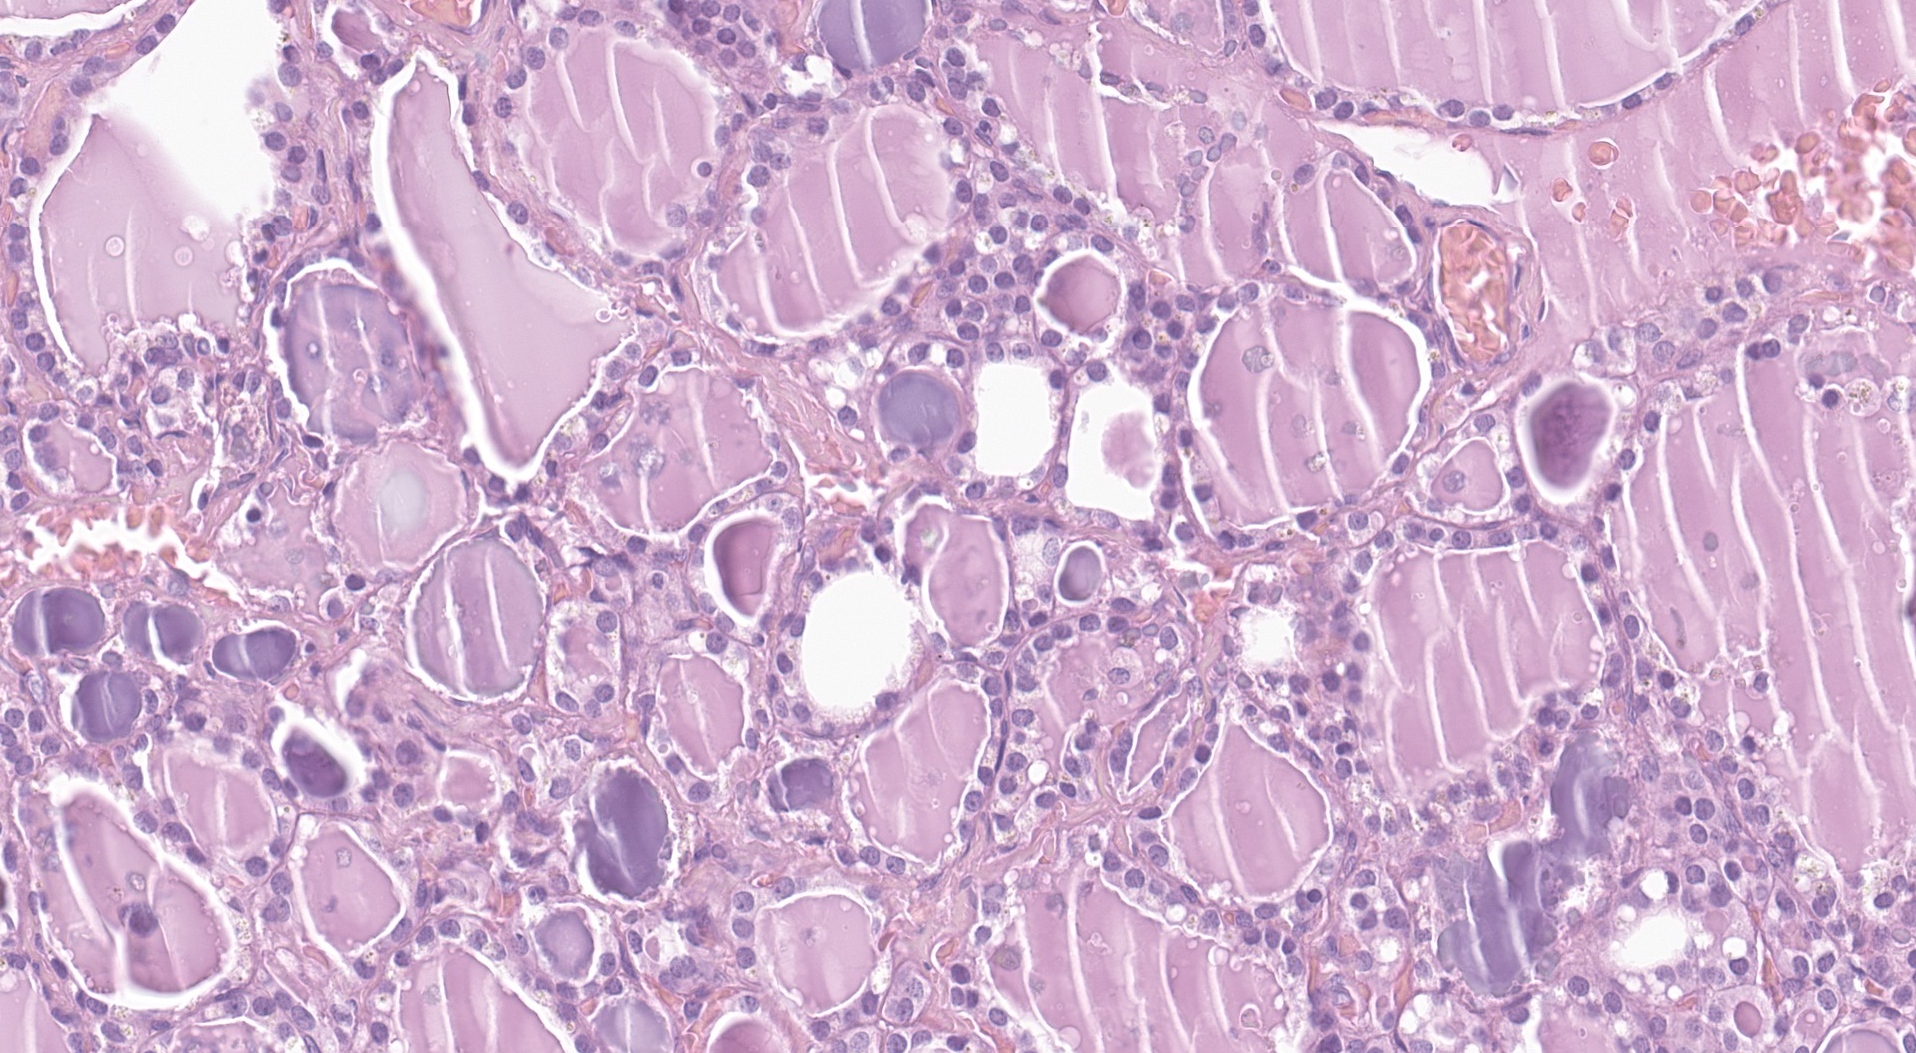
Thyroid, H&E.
This thyroid tissue does not look like papillary carcinoma.